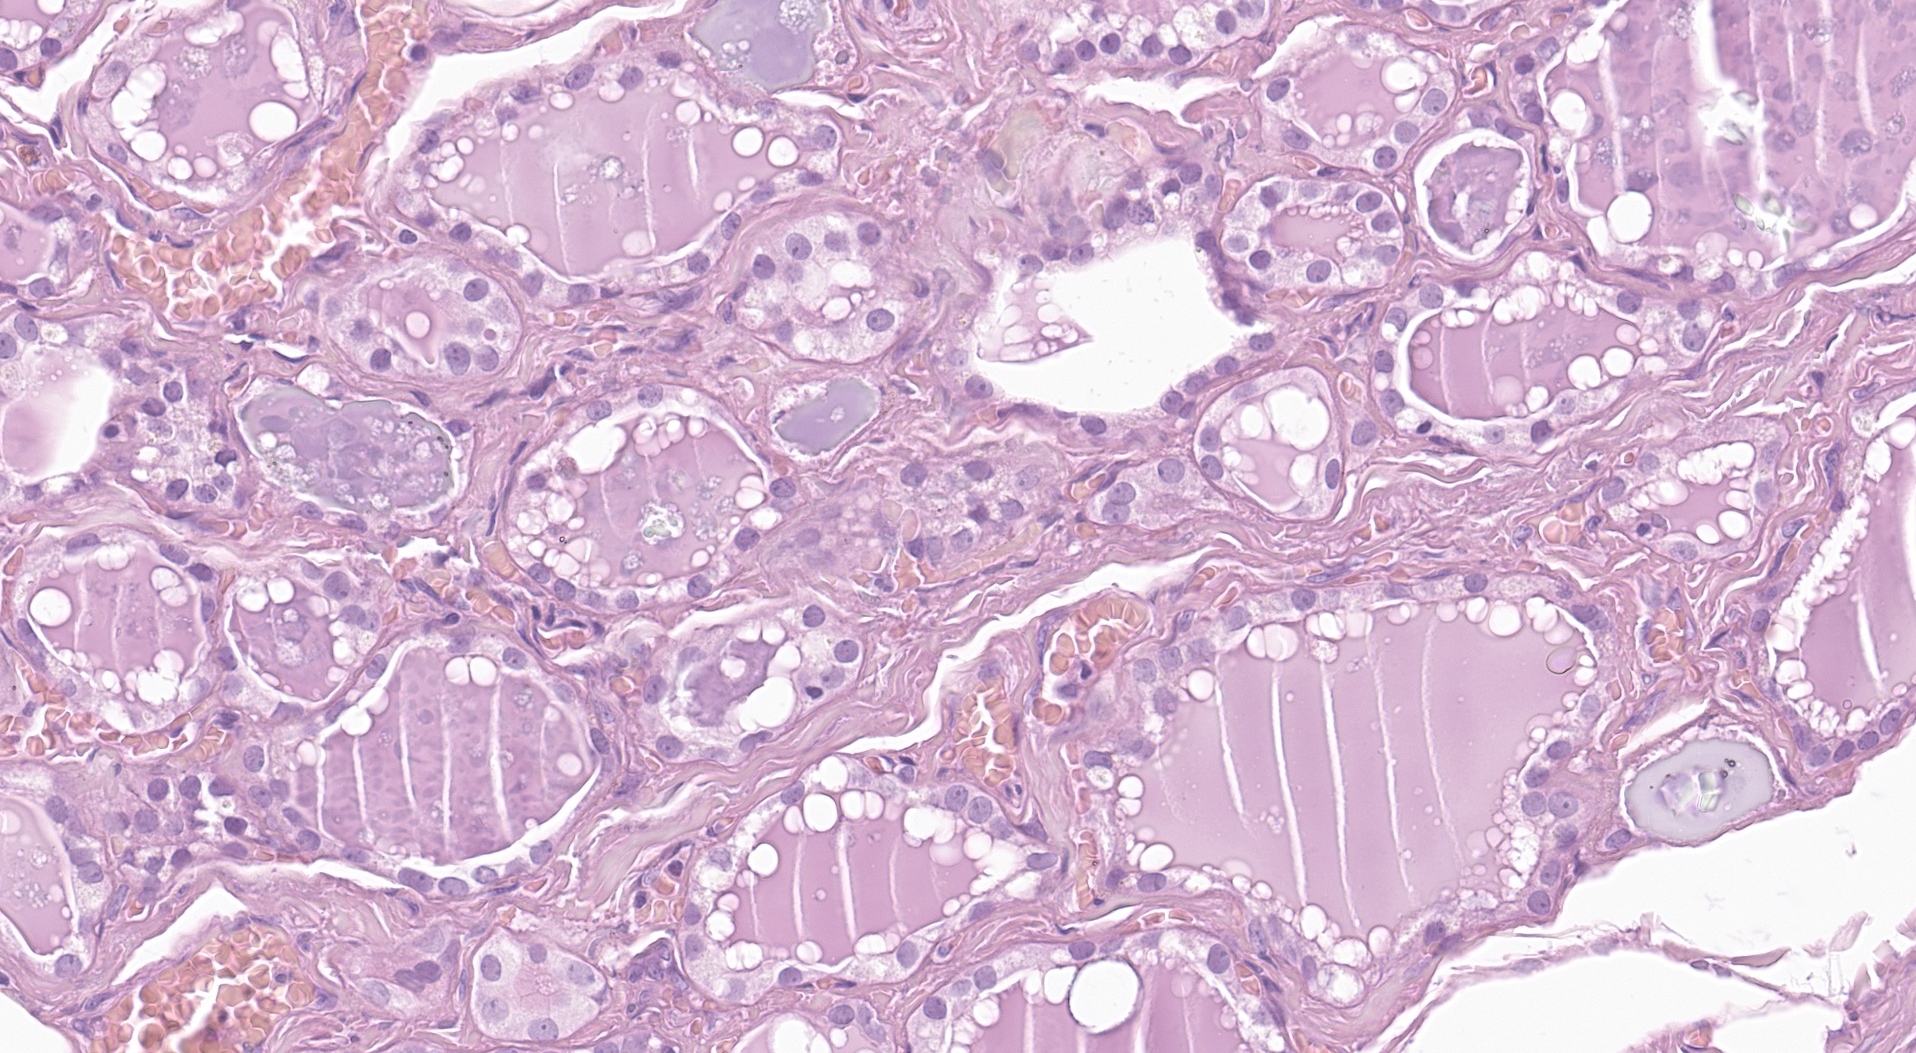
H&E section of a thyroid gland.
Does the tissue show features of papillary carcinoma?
No. Features of papillary thyroid carcinoma are not seen.